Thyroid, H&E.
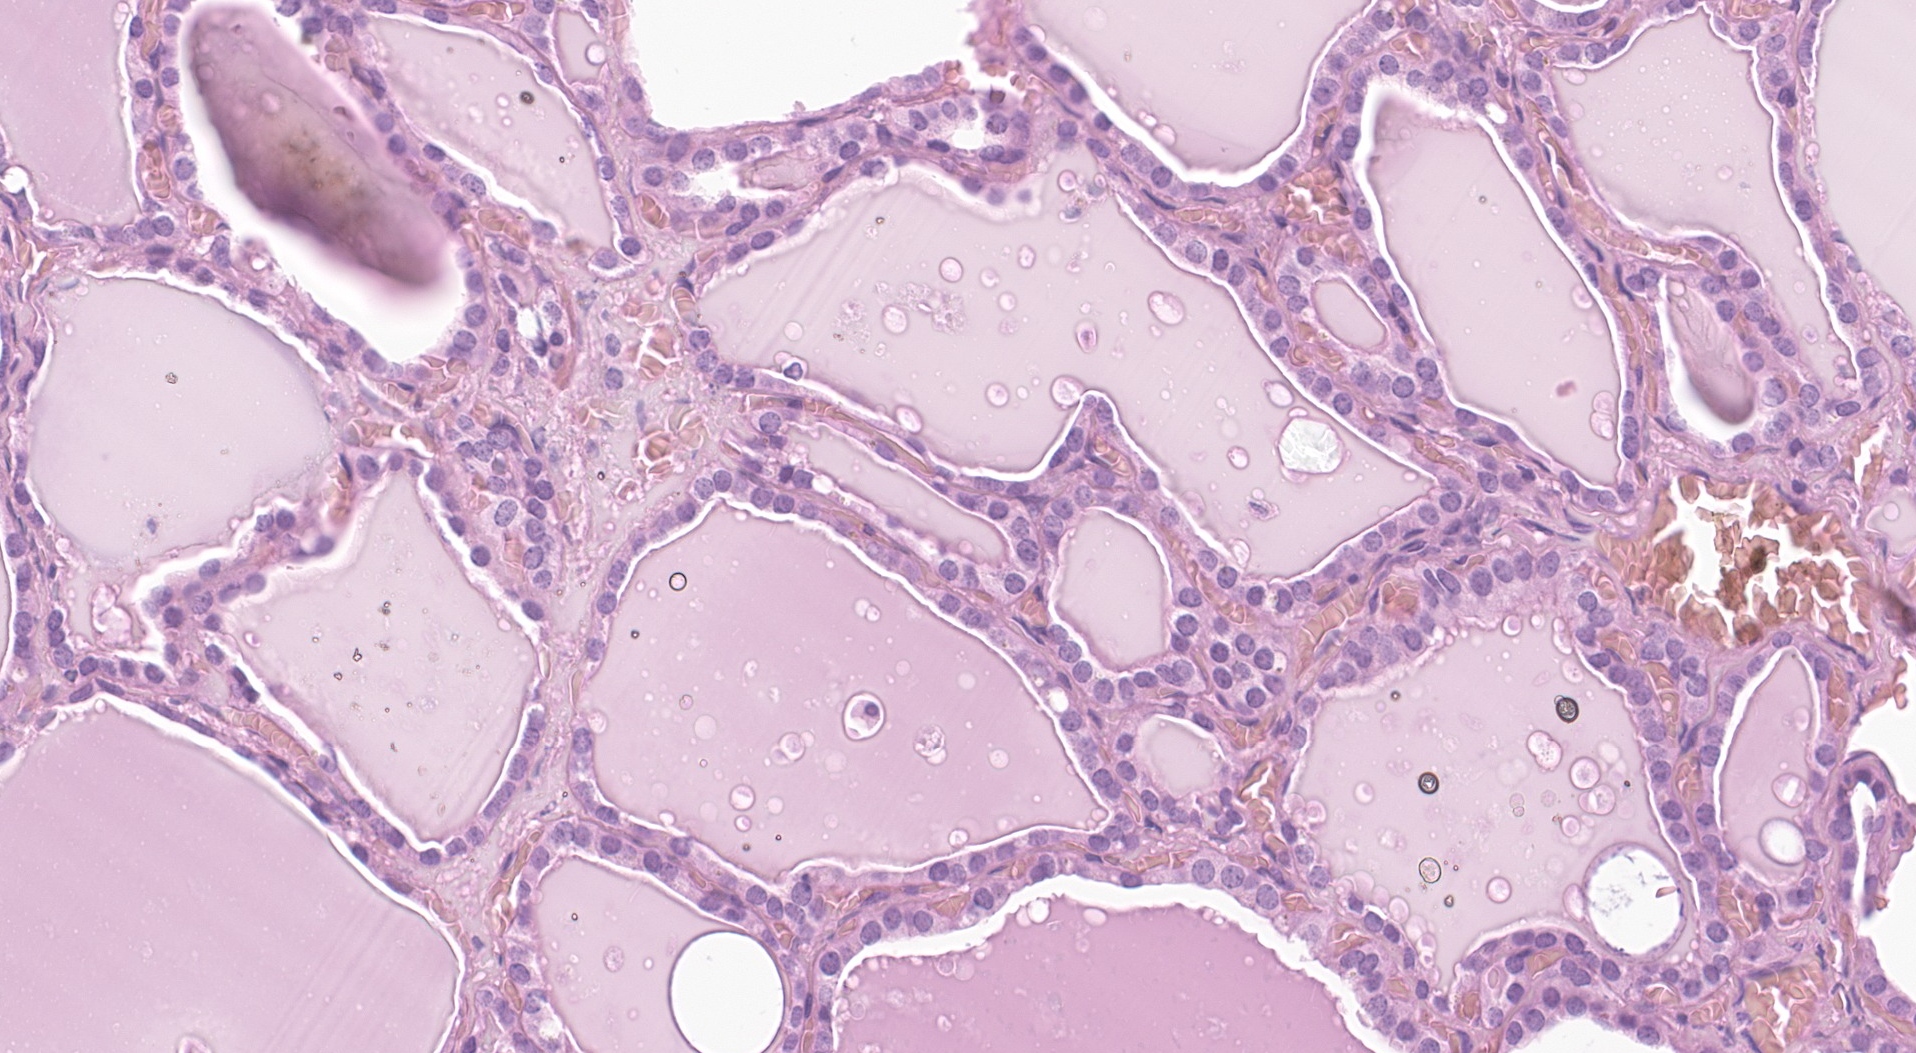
Impression: thyroid tissue without features of papillary carcinoma.